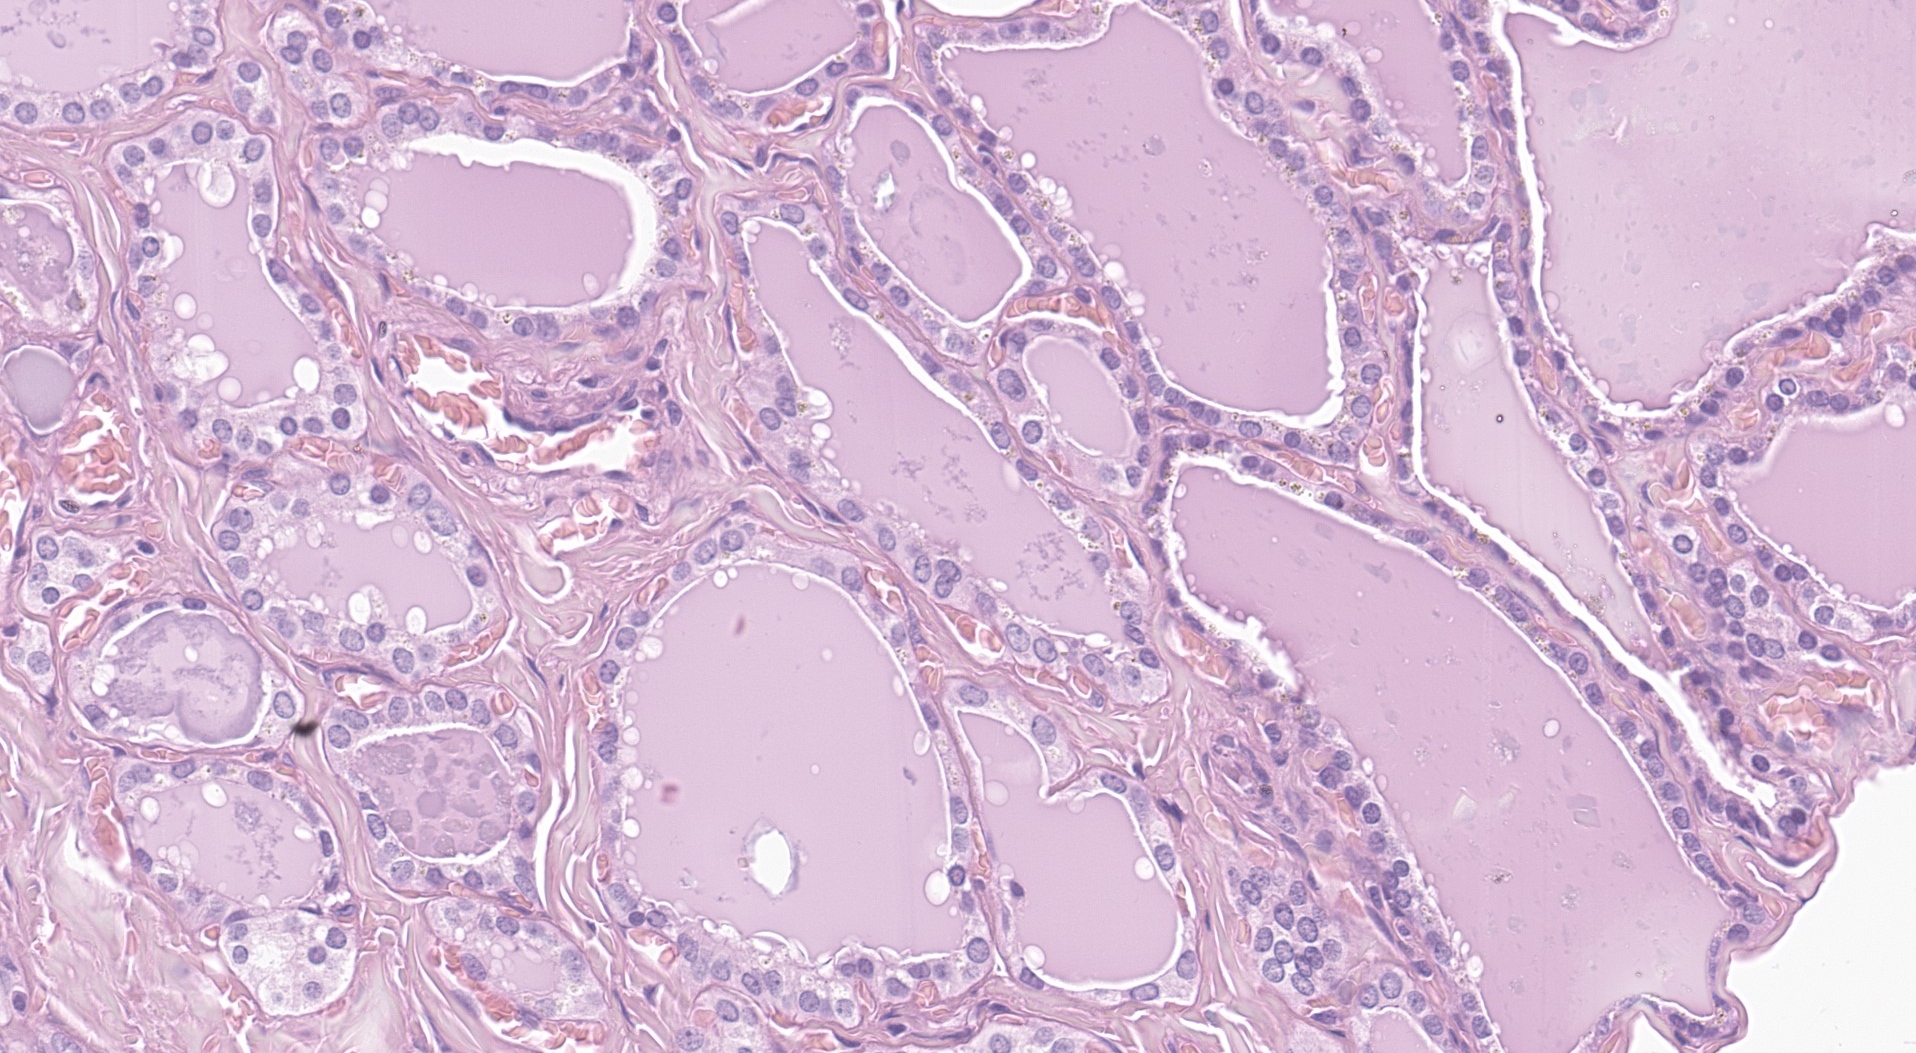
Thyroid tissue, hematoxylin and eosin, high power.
Impression: thyroid tissue without features of papillary carcinoma.